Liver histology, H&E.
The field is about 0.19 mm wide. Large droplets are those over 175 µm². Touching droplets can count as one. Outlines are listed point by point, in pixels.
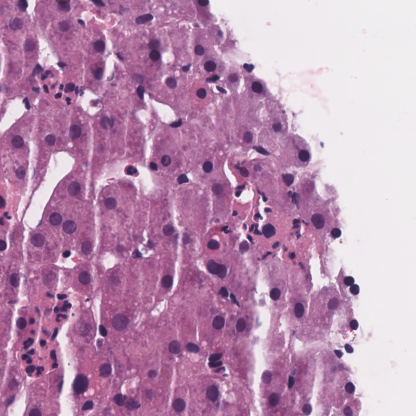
No fat droplets are marked in this field.